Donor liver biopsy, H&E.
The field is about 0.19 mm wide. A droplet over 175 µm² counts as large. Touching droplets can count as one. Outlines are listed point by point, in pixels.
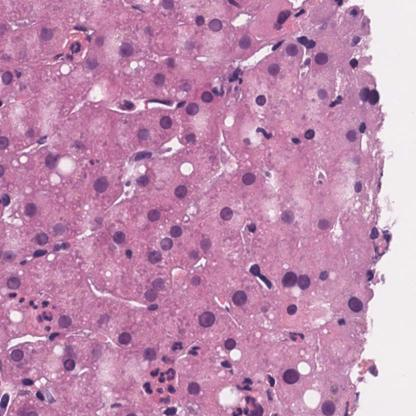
Fat droplets take up about 1.5% of the tissue in this field, only small droplets, about 50 in all.